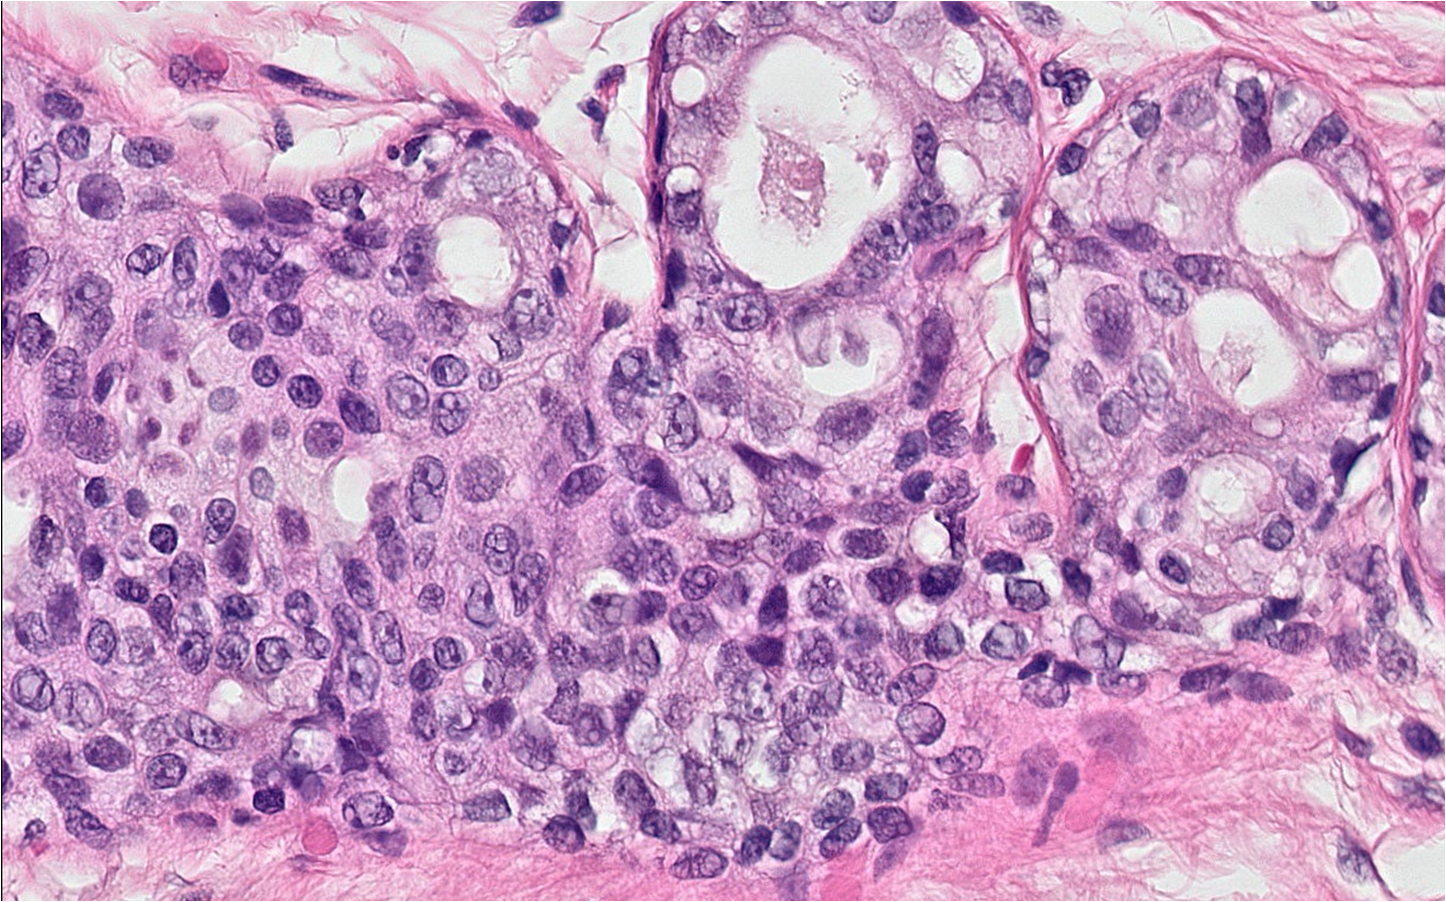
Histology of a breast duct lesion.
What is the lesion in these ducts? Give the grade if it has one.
Usual ductal hyperplasia.